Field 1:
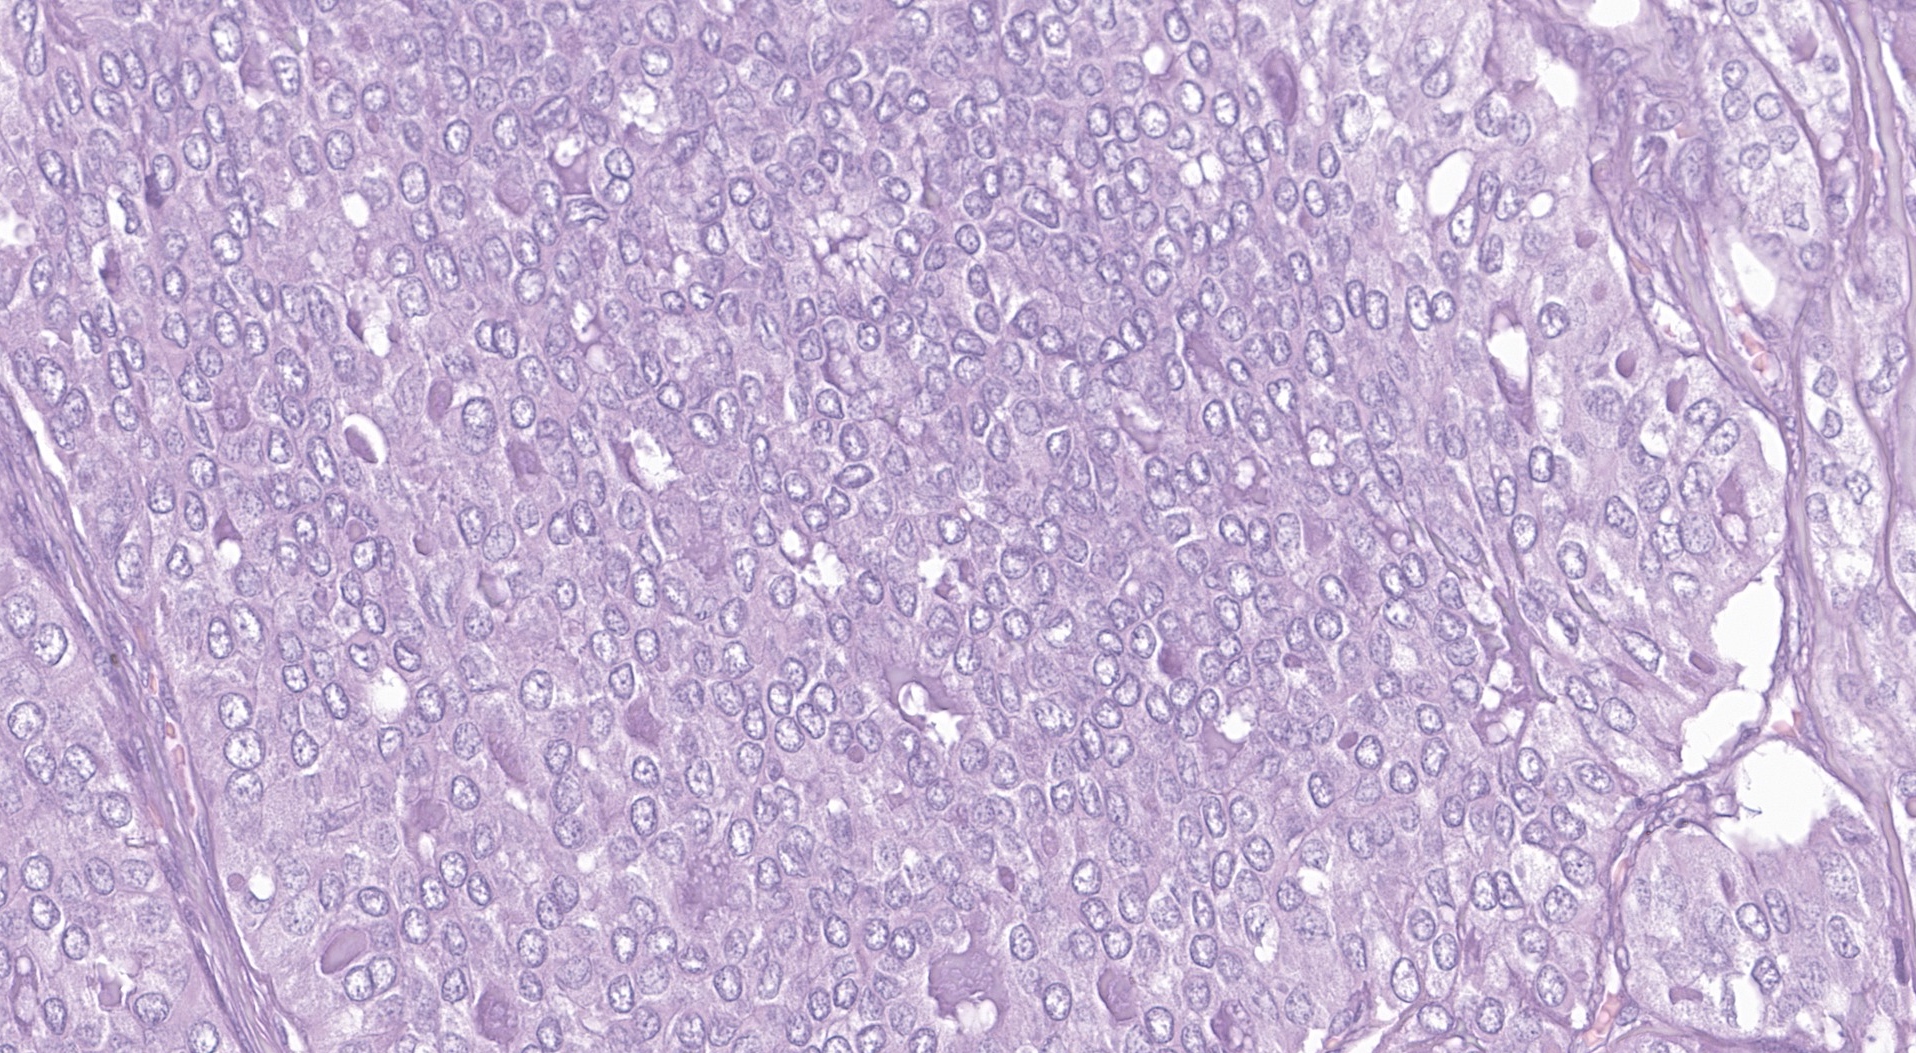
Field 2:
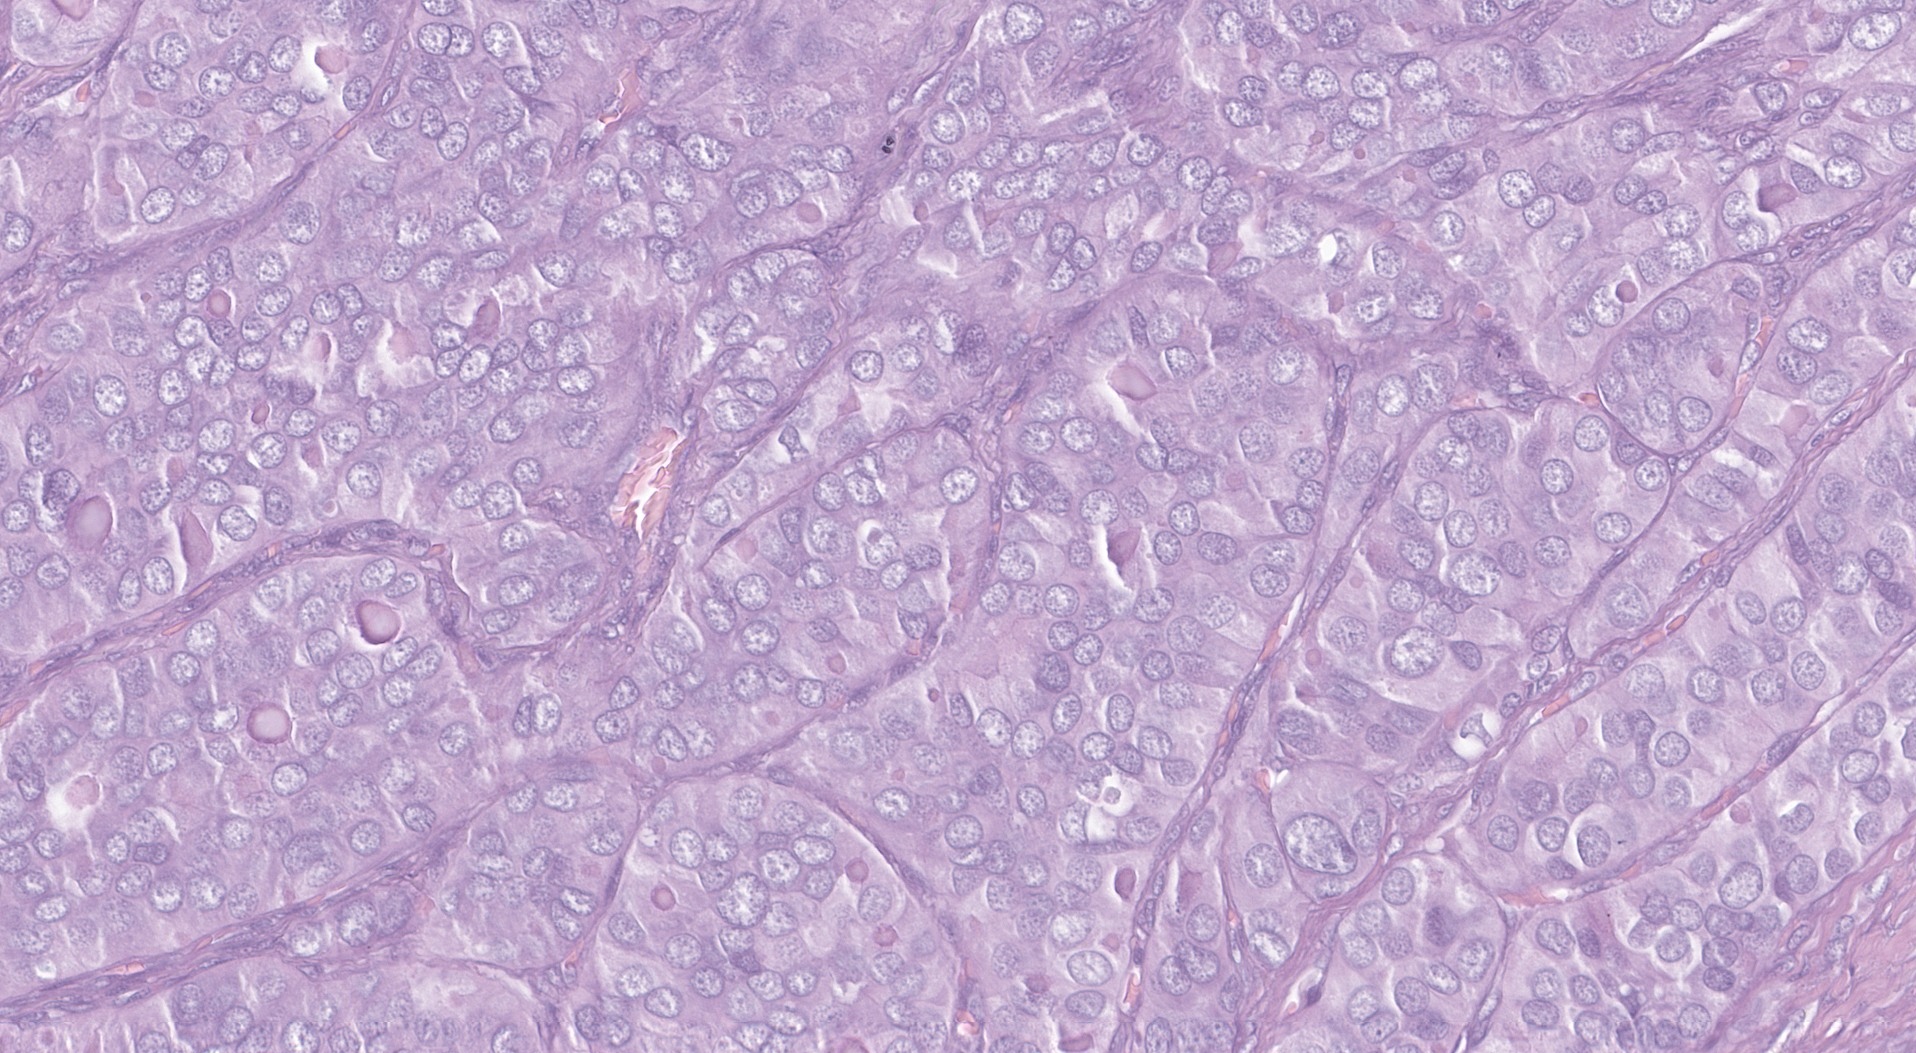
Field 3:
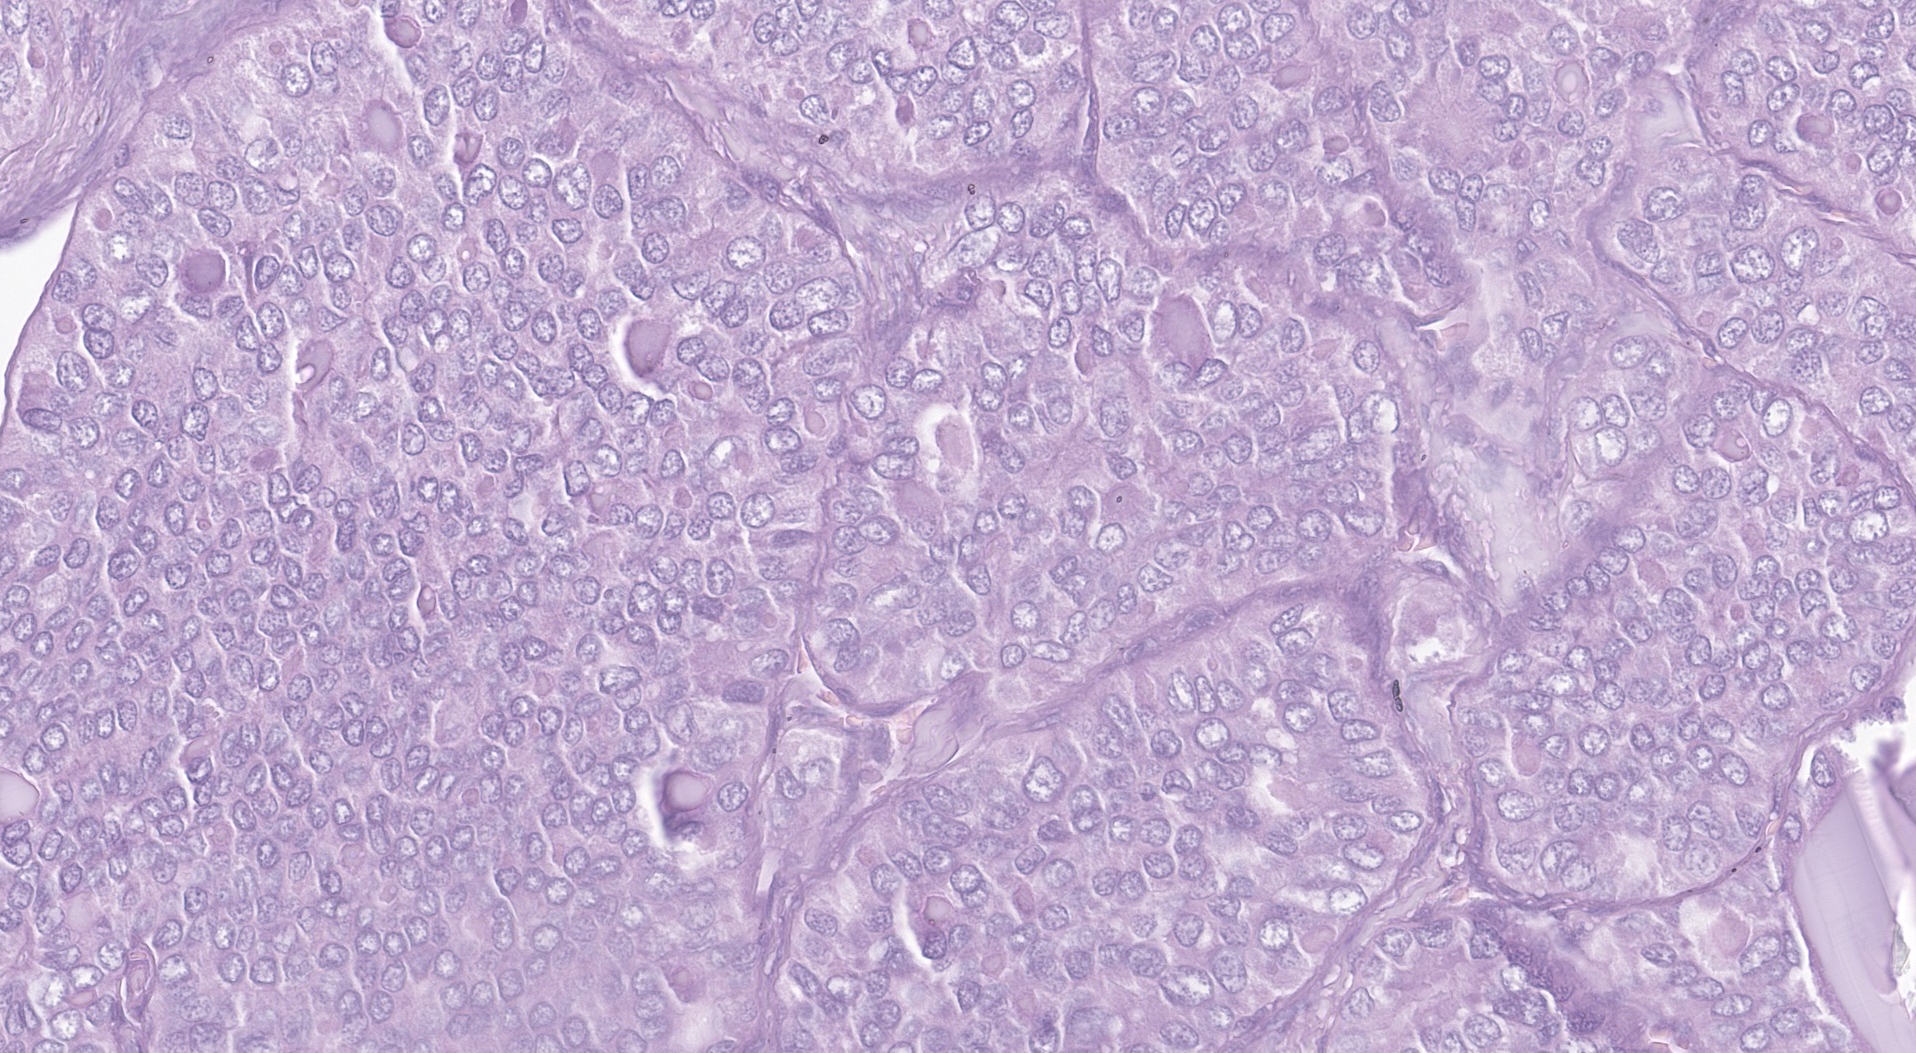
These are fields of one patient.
Thyroid tissue, hematoxylin and eosin, high power.
Field 1: consistent with papillary carcinoma.
Field 2: consistent with papillary carcinoma.
Field 3: consistent with papillary carcinoma.